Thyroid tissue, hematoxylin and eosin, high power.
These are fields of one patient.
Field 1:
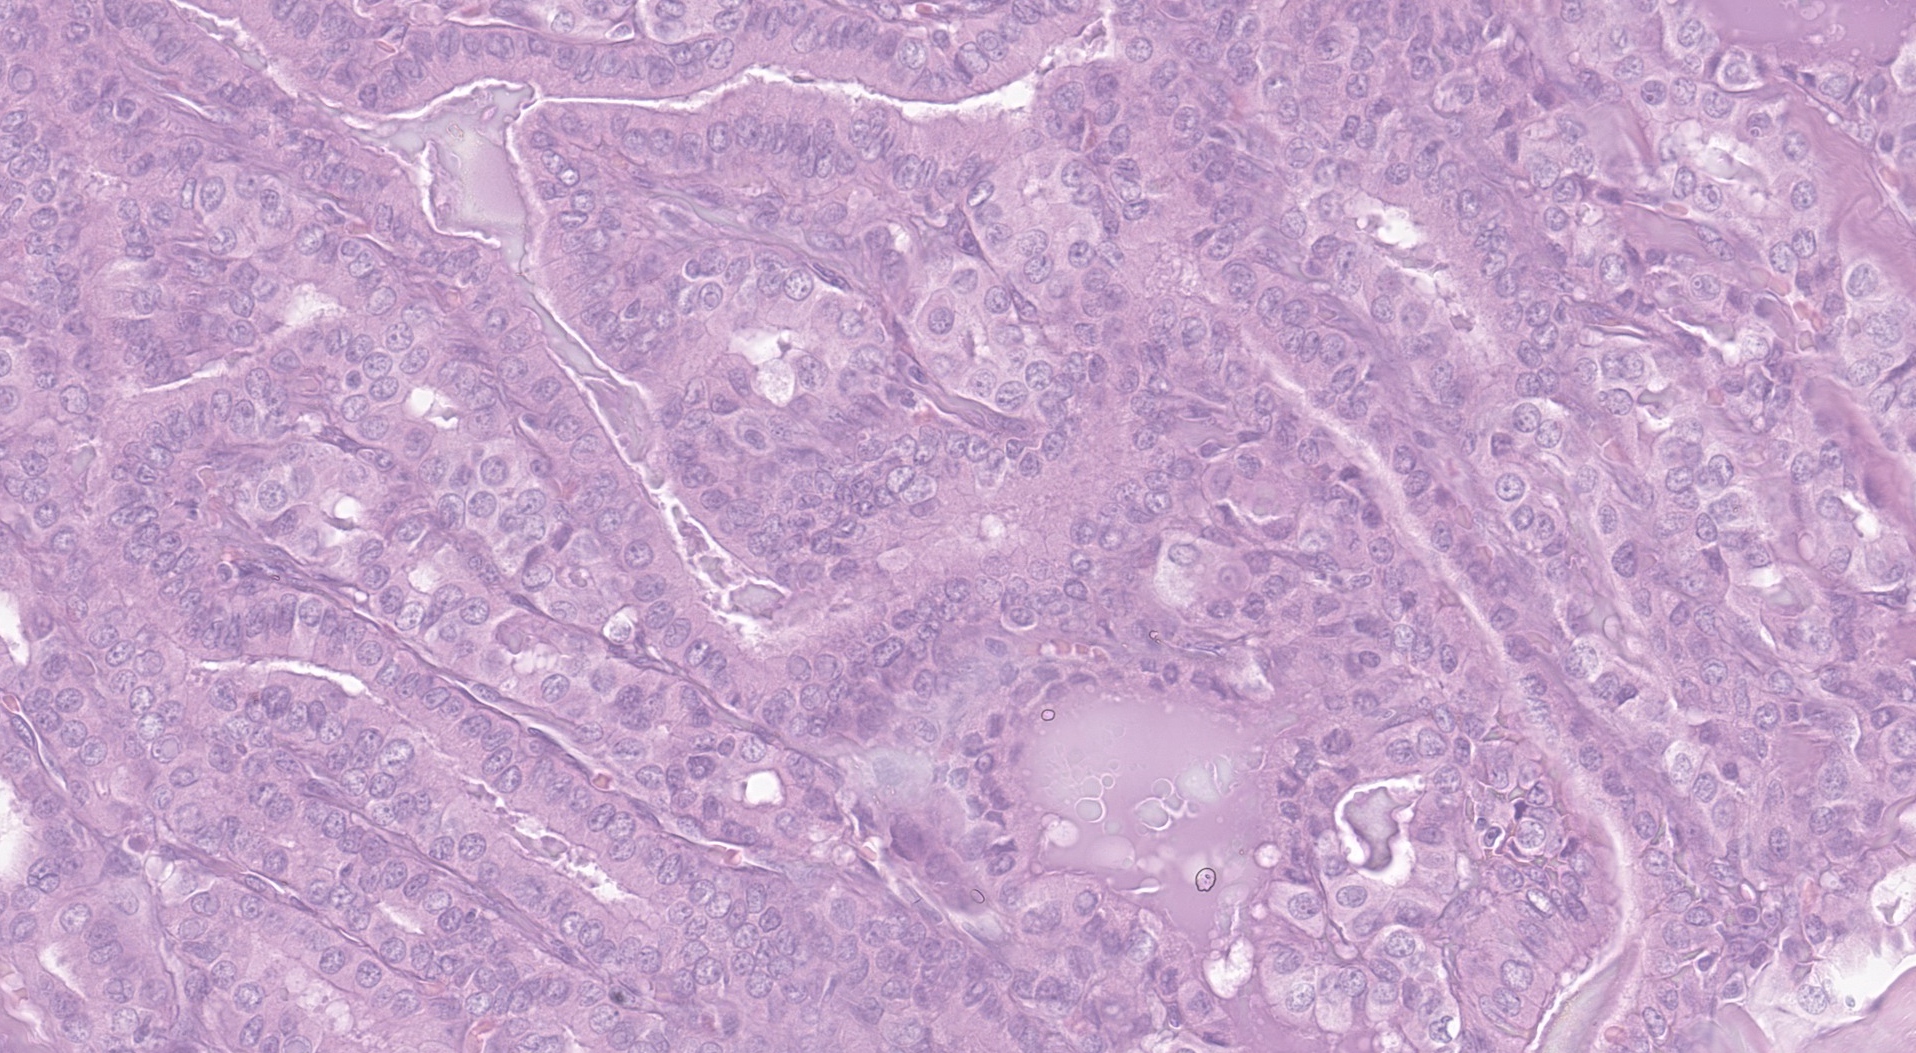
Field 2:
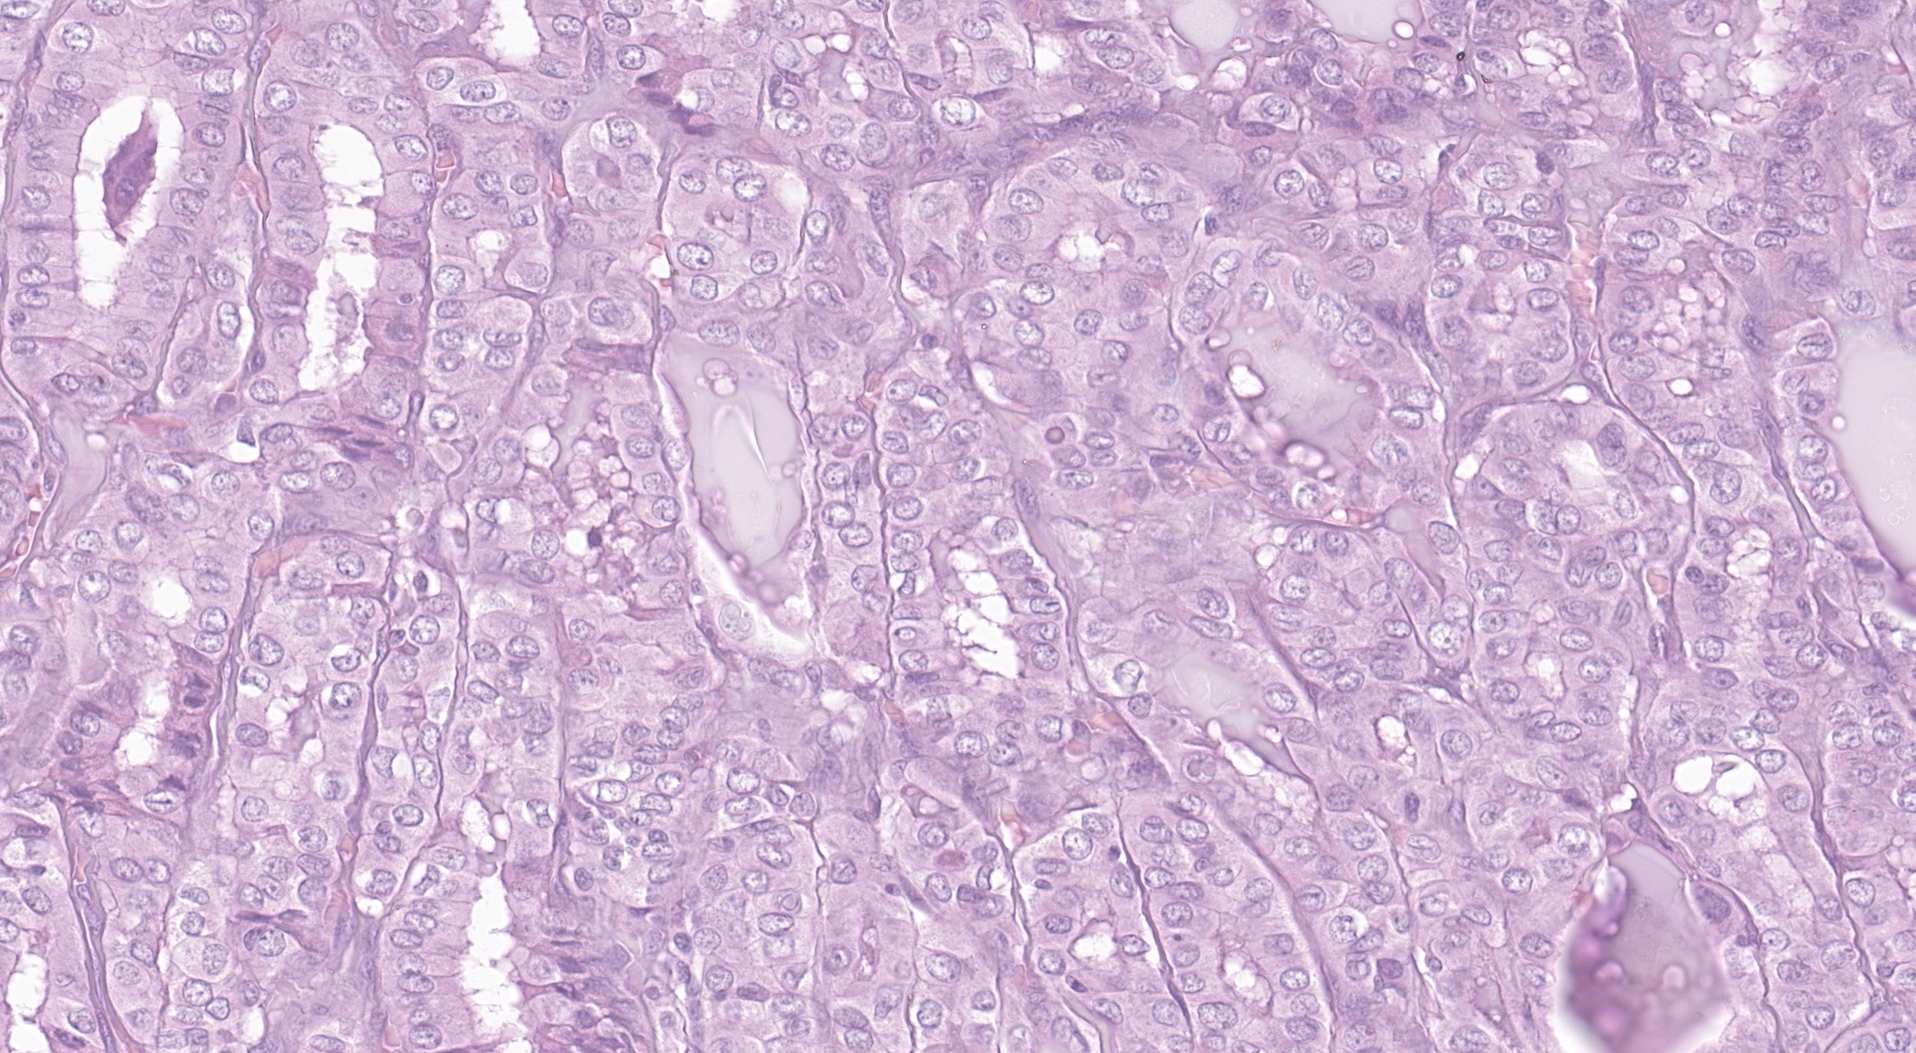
The findings are consistent with papillary carcinoma of the thyroid.